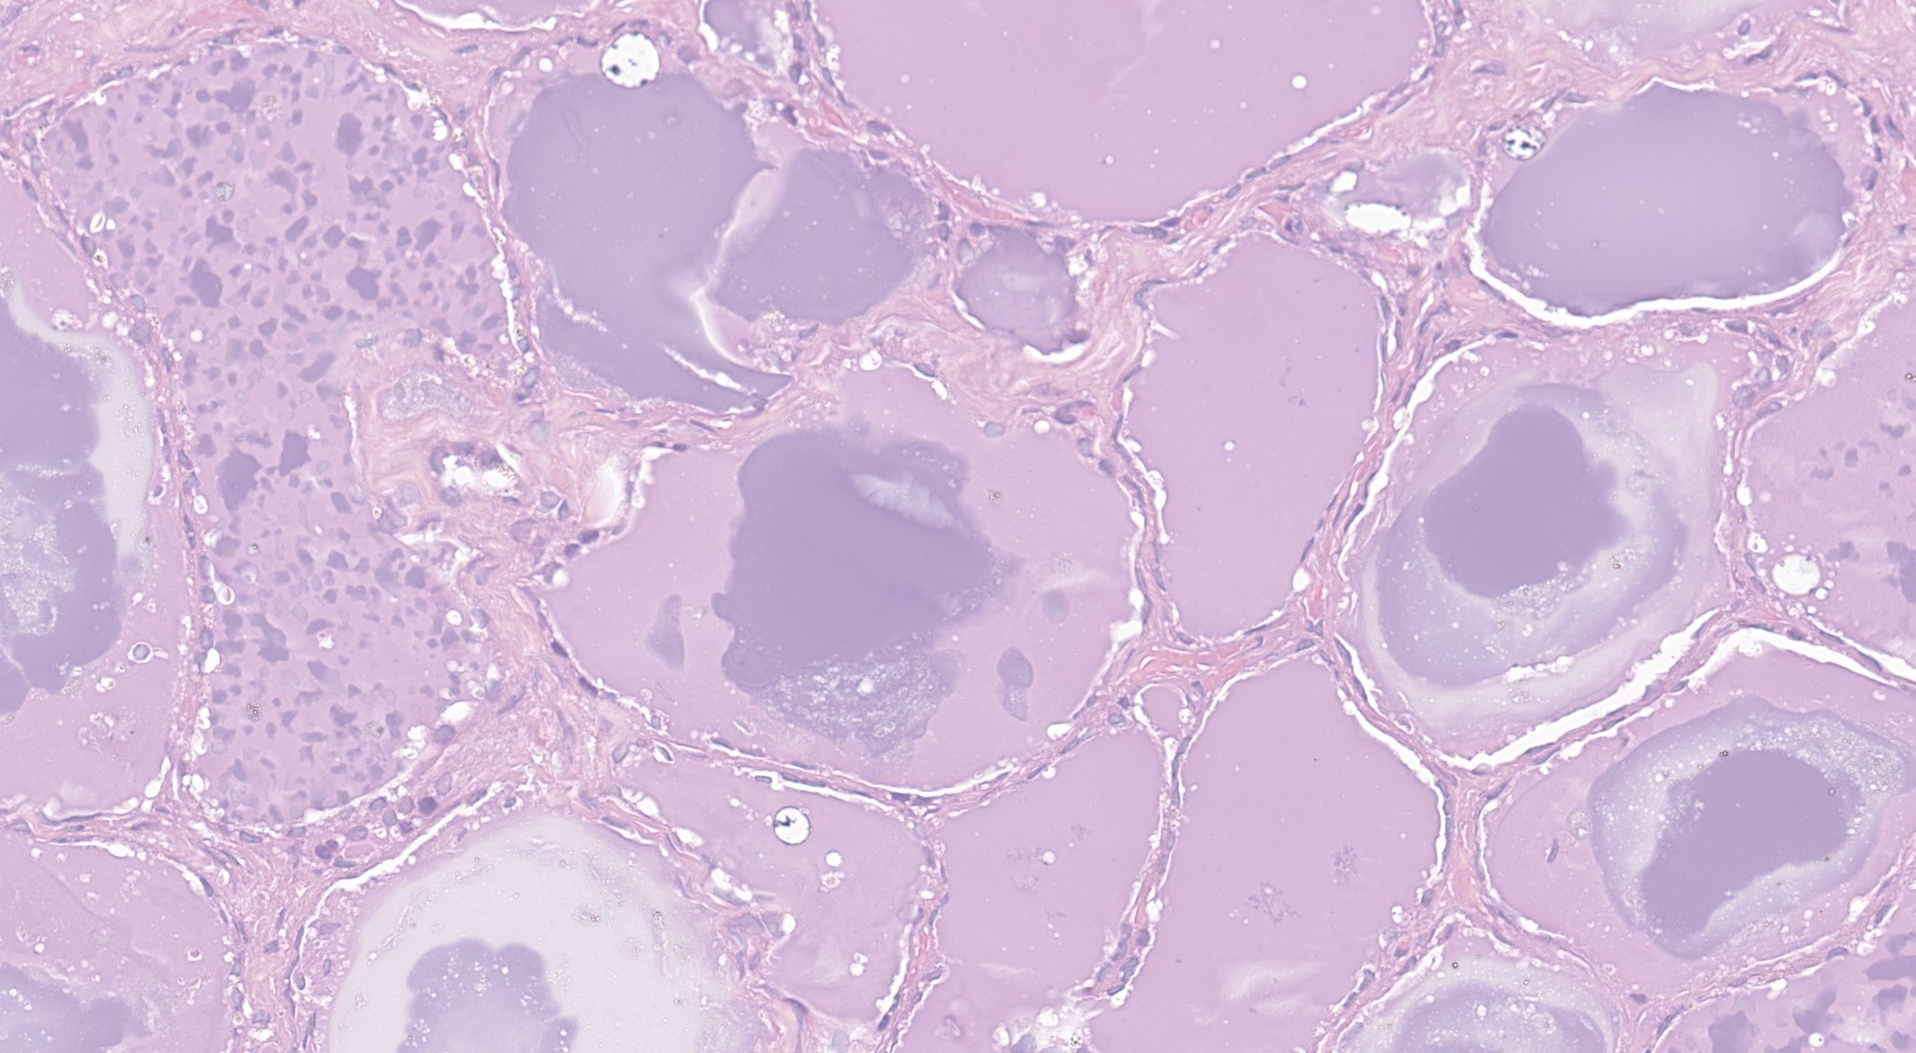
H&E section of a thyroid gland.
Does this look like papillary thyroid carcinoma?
No. There are no features of papillary thyroid carcinoma.